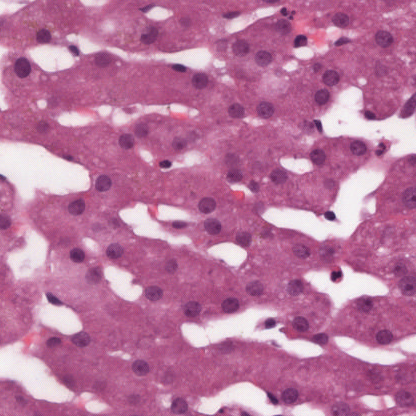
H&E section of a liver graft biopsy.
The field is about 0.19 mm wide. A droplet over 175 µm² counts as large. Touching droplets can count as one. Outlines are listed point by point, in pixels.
Steatosis: under 0.5% of the tissue area
Pattern: only small droplets
Droplets: 3 small droplets